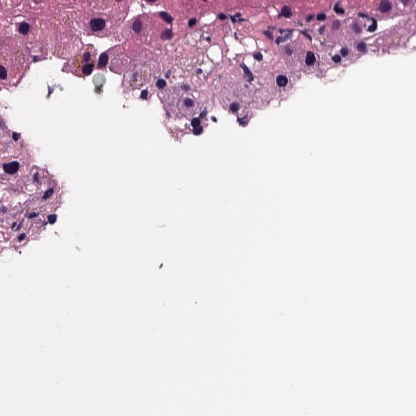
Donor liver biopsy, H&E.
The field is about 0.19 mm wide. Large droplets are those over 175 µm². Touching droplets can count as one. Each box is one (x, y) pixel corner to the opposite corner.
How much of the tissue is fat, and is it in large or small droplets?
About 0.7%.
Only small droplets, 2 in all.